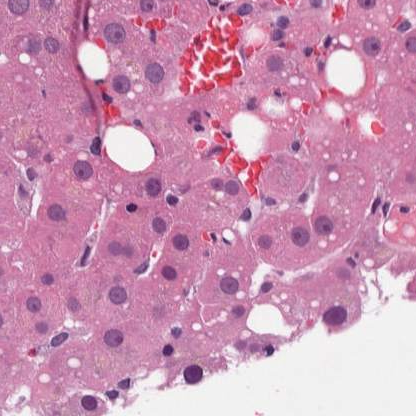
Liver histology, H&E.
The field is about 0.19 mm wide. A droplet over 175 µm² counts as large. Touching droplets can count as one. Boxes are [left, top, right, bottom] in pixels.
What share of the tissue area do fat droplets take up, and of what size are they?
About 6%.
A mix of large and small droplets: 4 large droplets (about 4% of the tissue) and about 45 small droplets.
The large droplets:
[75, 43, 107, 79]
[104, 124, 154, 172]
[229, 114, 265, 160]
[324, 50, 366, 93]